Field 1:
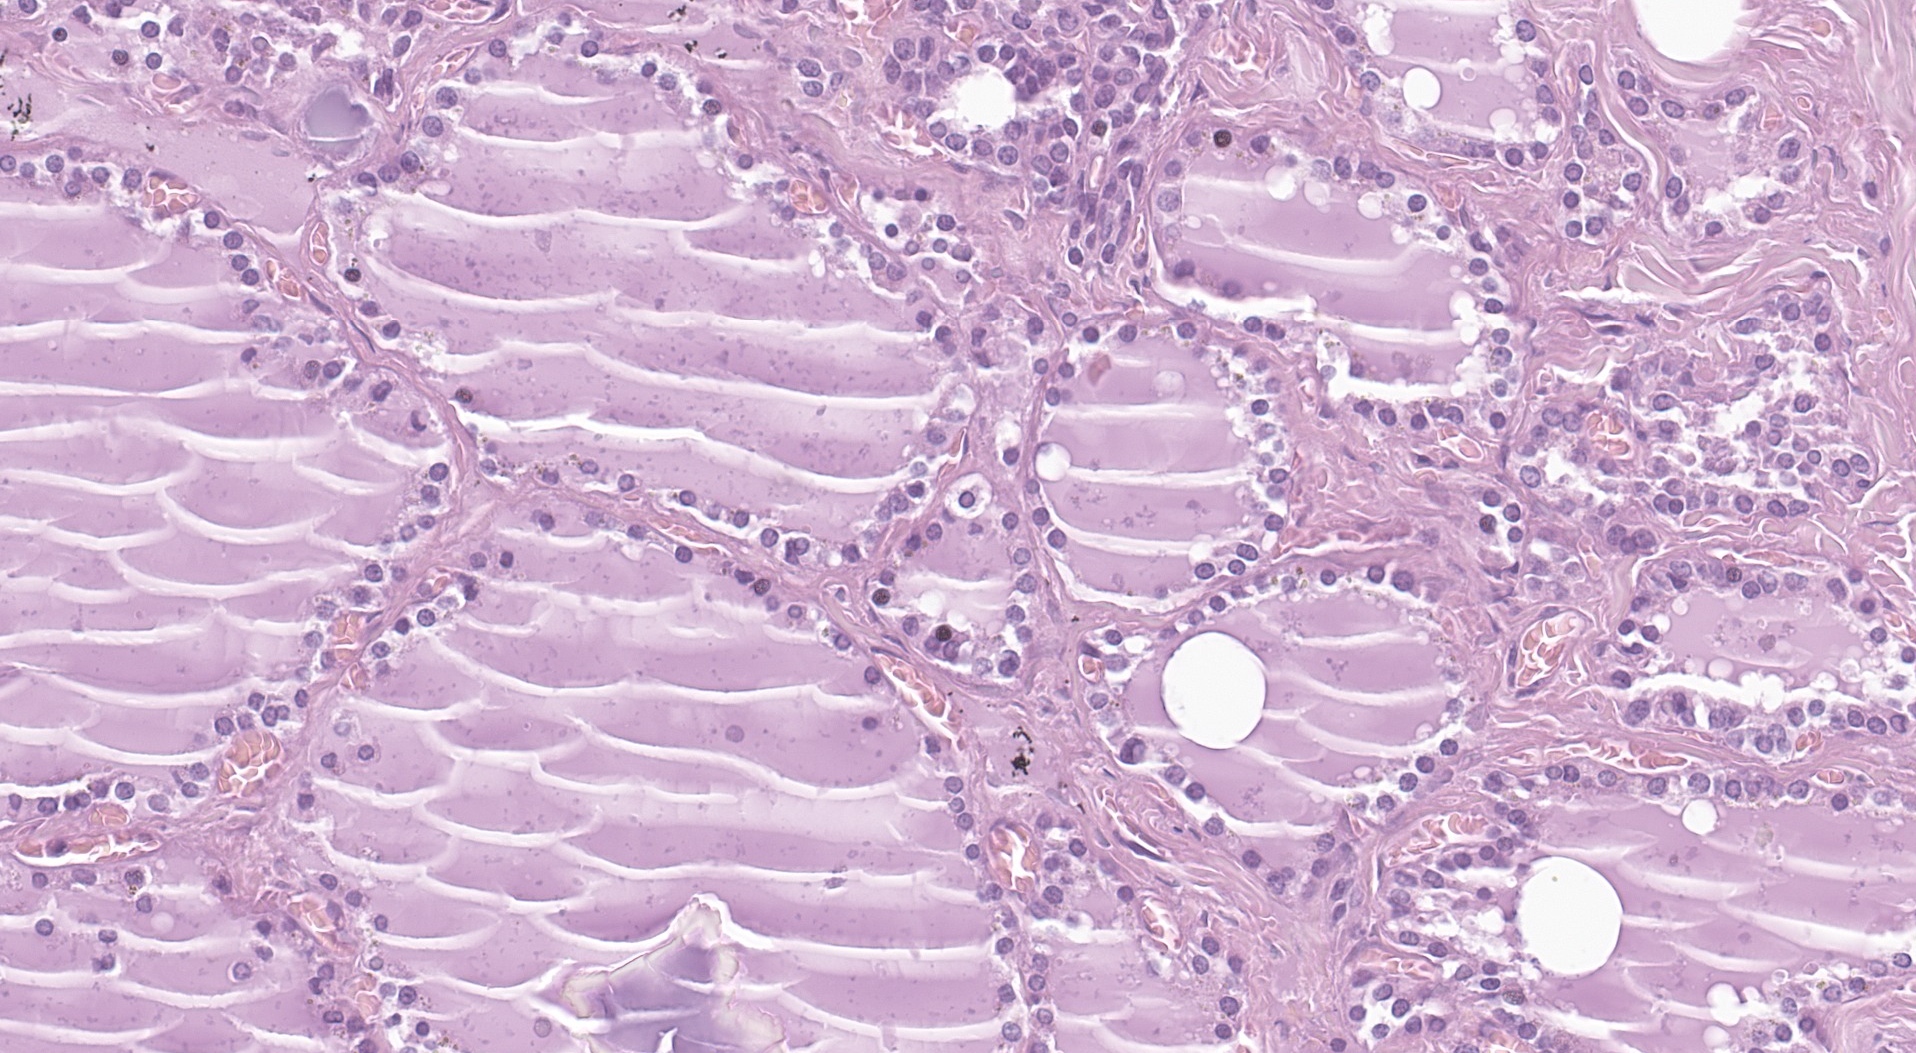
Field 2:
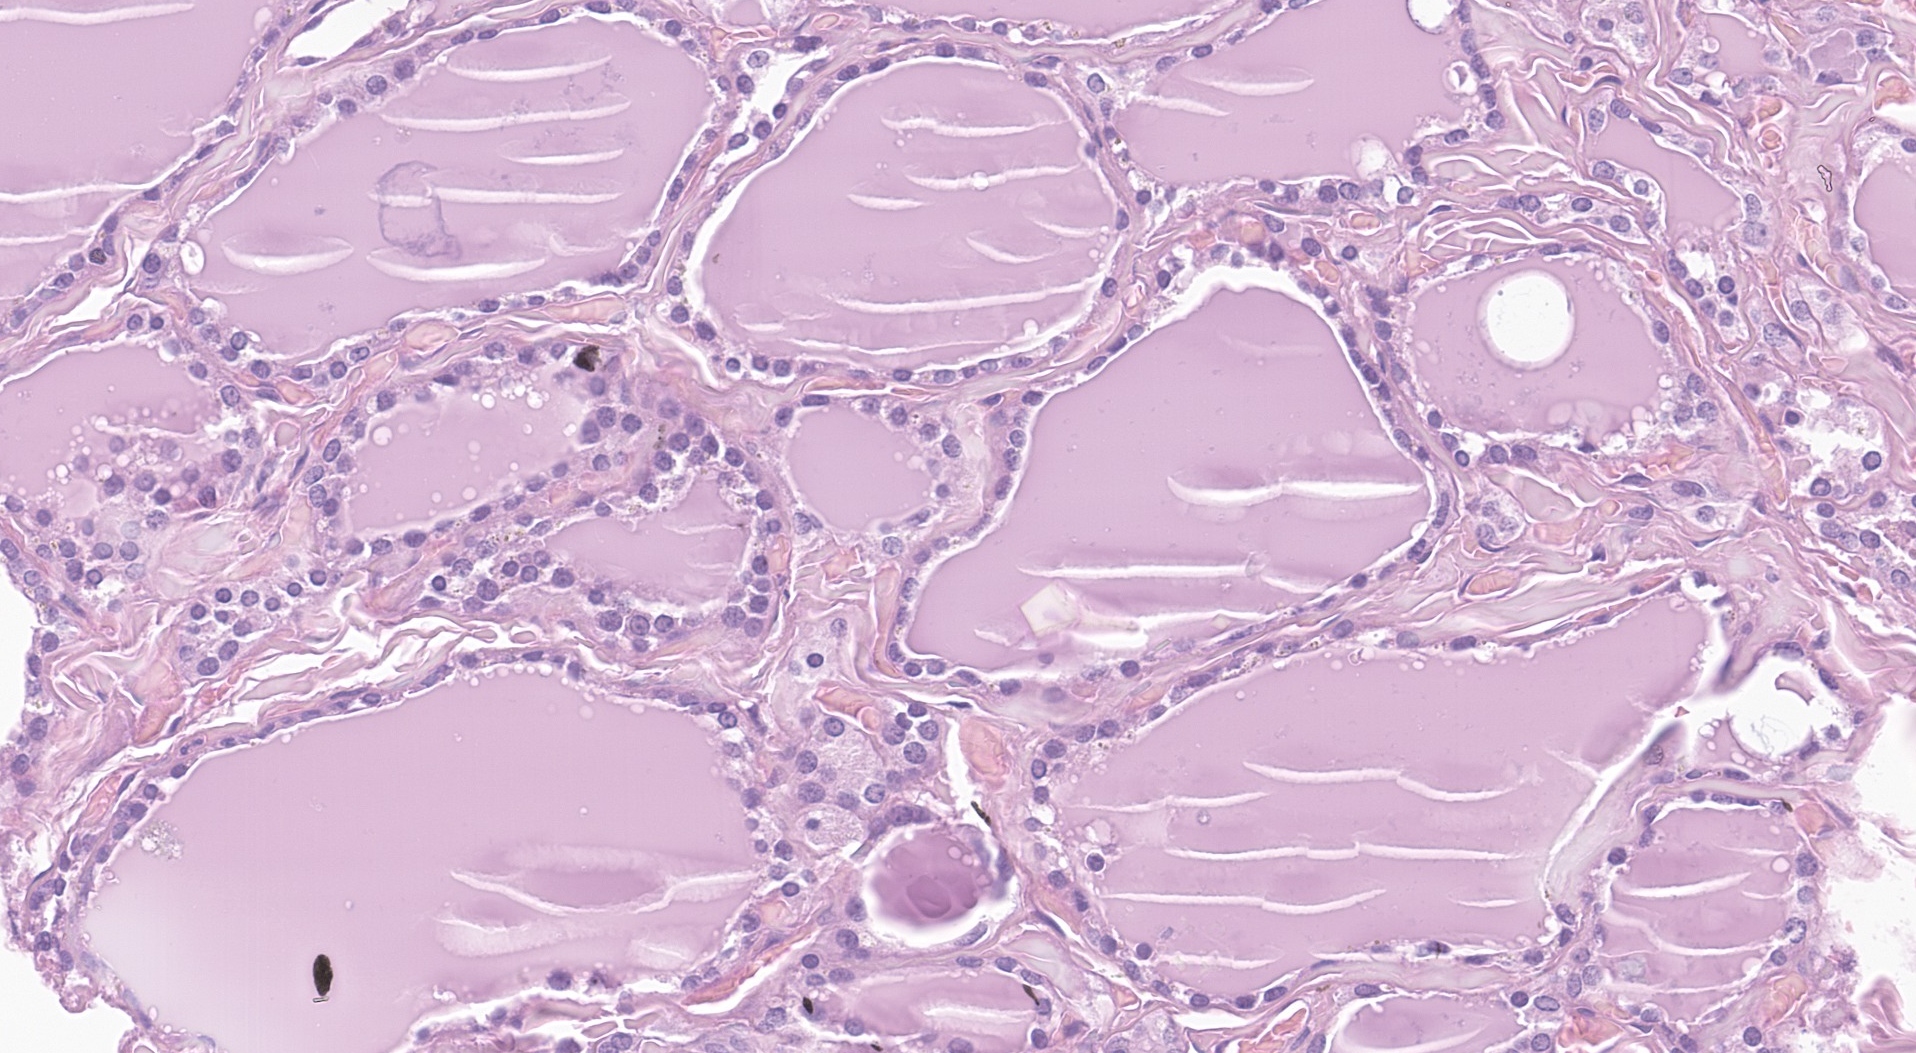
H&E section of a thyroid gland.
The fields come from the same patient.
Impression: no features of papillary thyroid carcinoma.